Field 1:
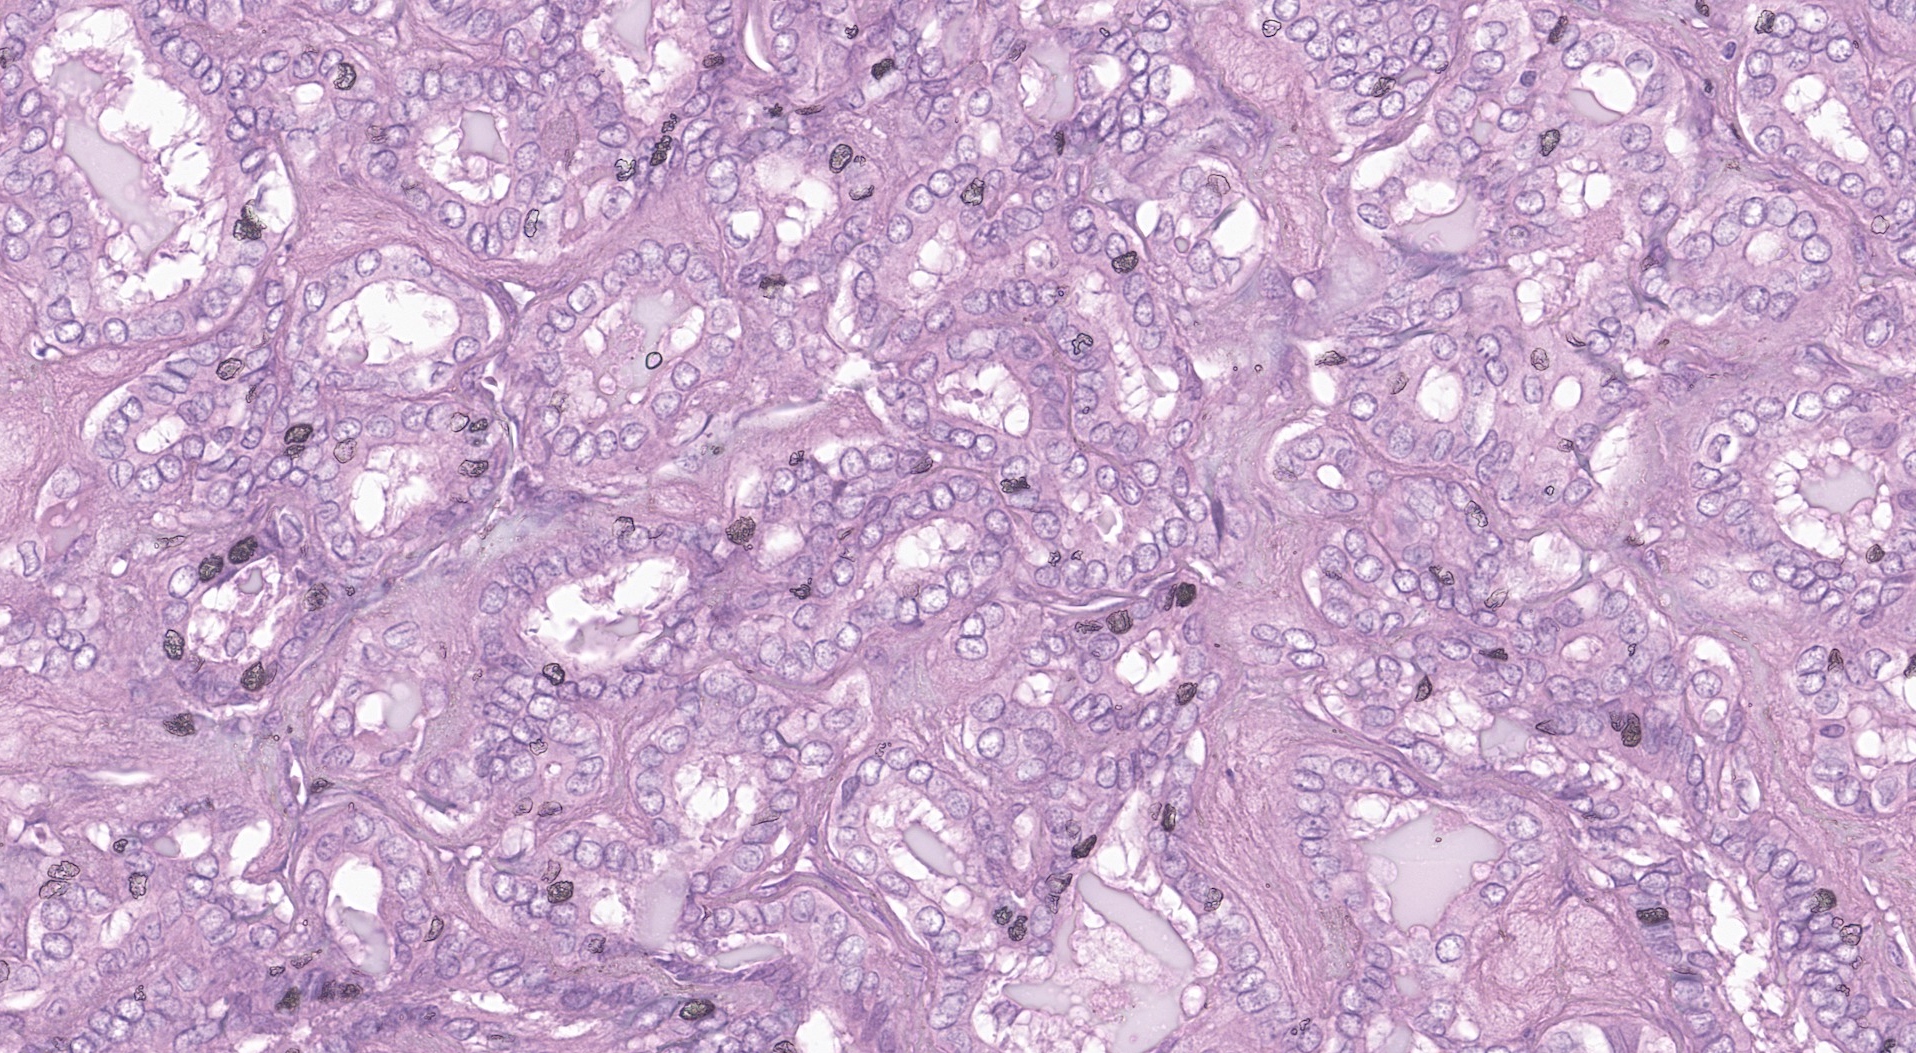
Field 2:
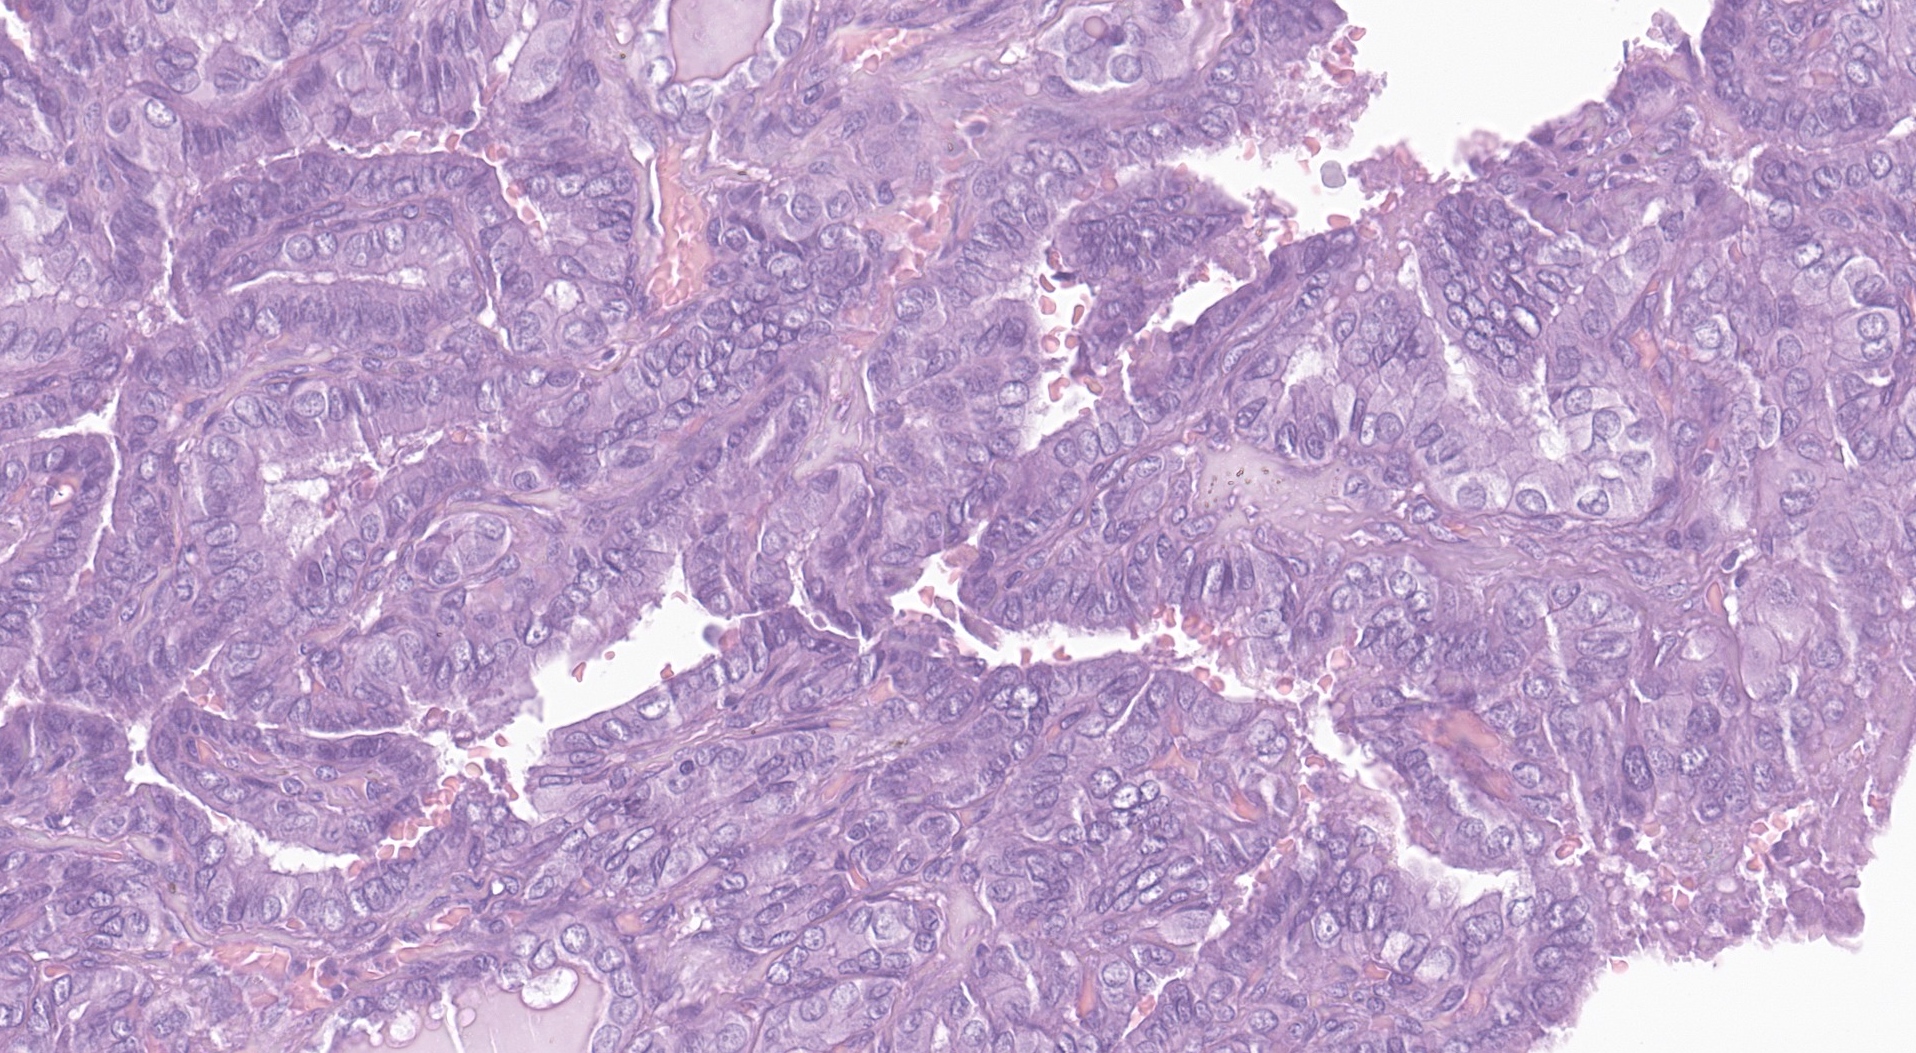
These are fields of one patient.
Thyroid, H&E.
The findings are consistent with papillary carcinoma of the thyroid.